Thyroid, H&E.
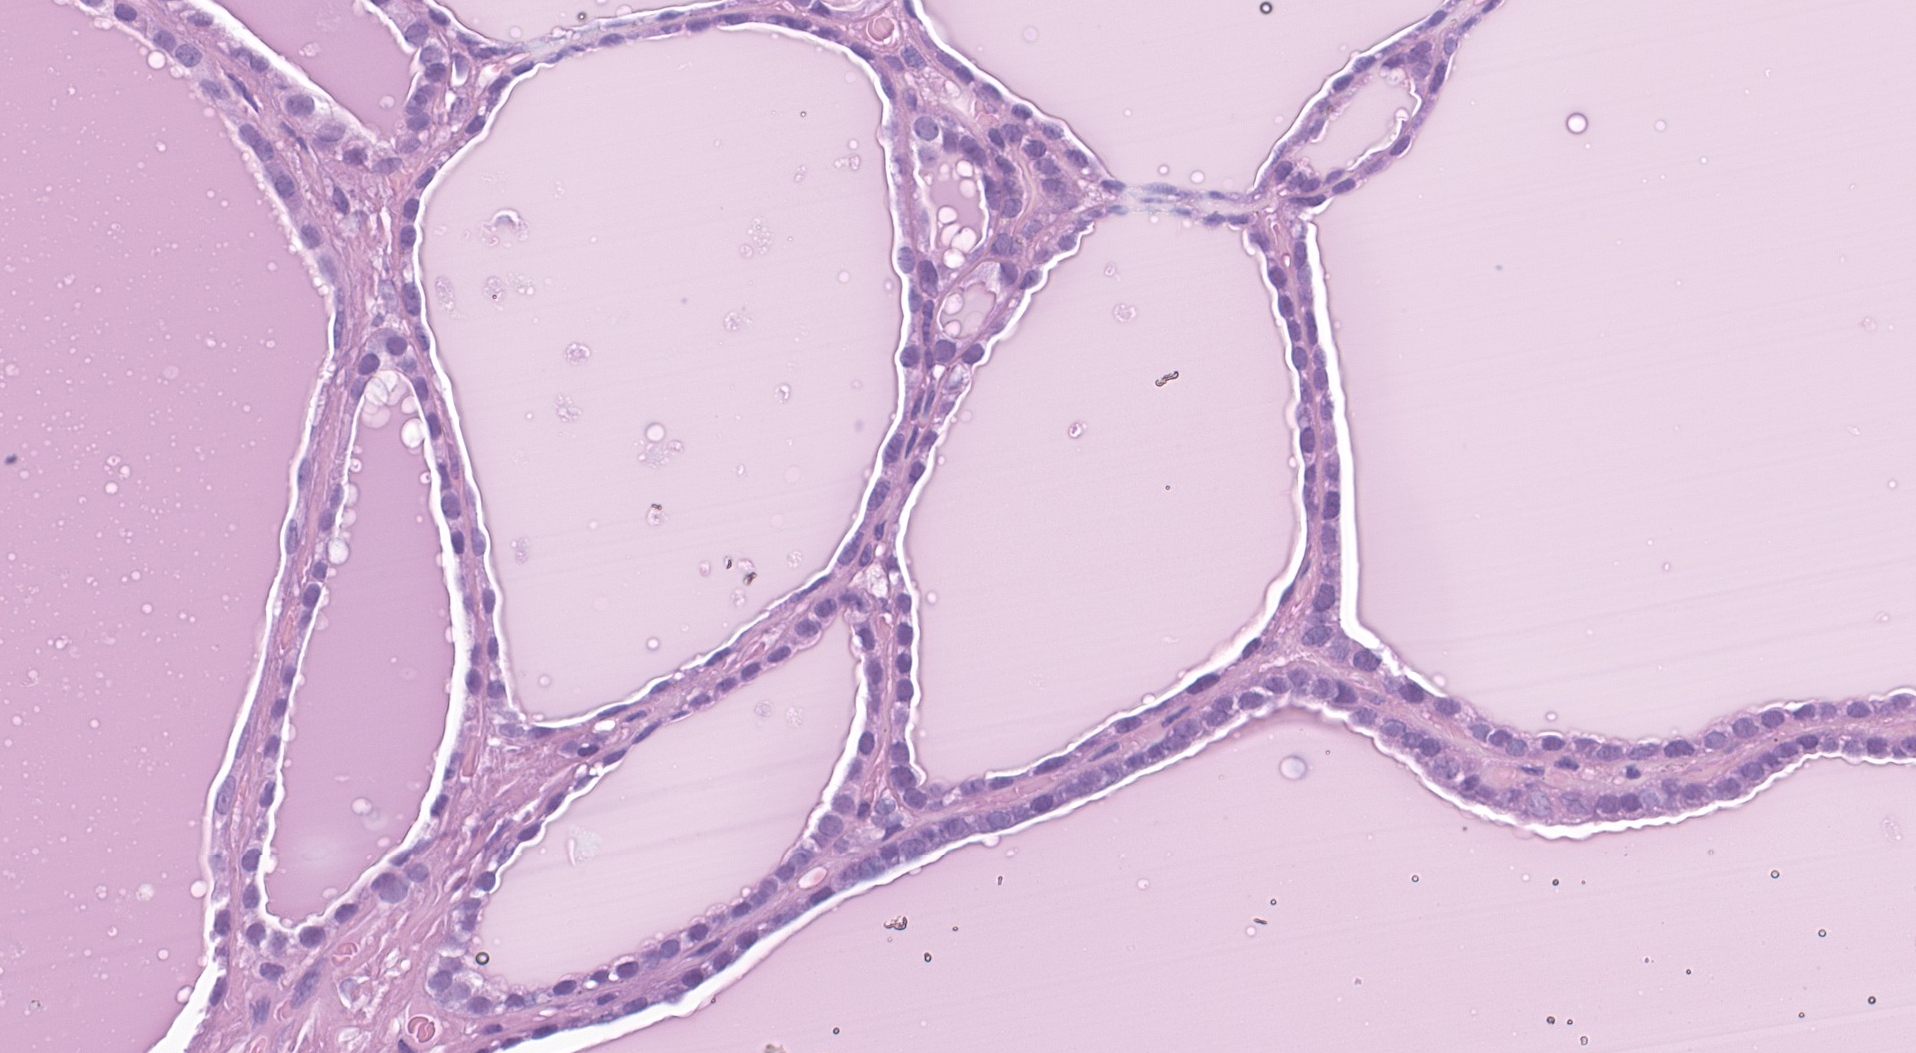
This thyroid tissue does not look like papillary carcinoma.